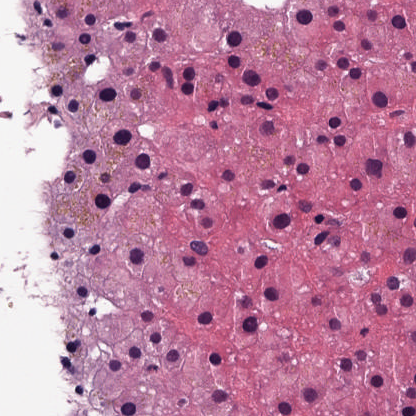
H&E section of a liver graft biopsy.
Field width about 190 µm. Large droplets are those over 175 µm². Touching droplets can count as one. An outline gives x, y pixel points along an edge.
Fat droplets take up under 0.5% of the tissue in this field, only small droplets, 11 in all.